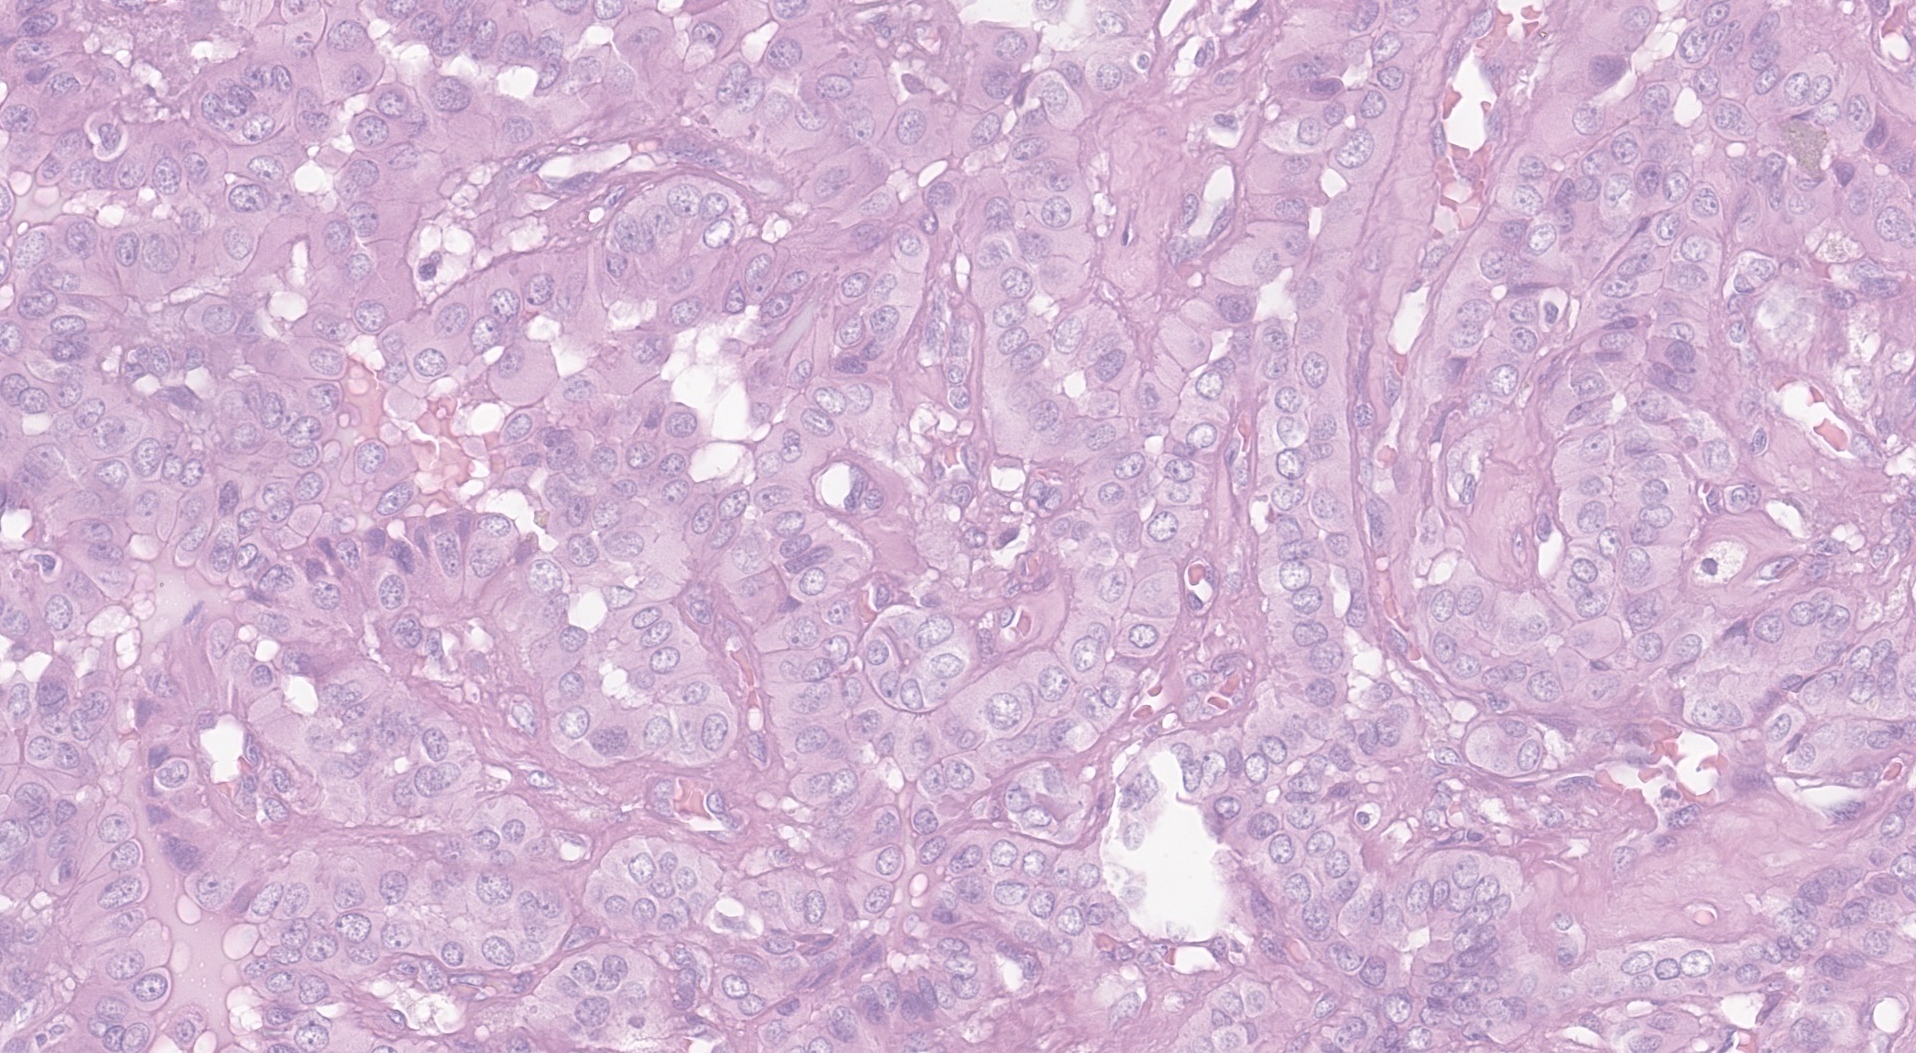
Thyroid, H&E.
The findings are consistent with papillary carcinoma of the thyroid.